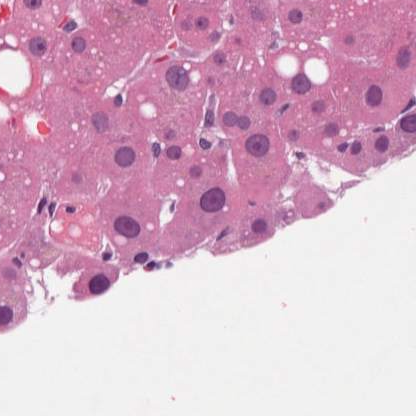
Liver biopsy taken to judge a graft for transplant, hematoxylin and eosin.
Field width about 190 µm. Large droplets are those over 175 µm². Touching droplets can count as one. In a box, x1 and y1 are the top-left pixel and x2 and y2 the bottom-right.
Steatosis: about 4% of the tissue area
Pattern: mostly small droplets by area
Droplets: 1 large fat droplet (about 1.2% of the tissue) and about 30 small fat droplets